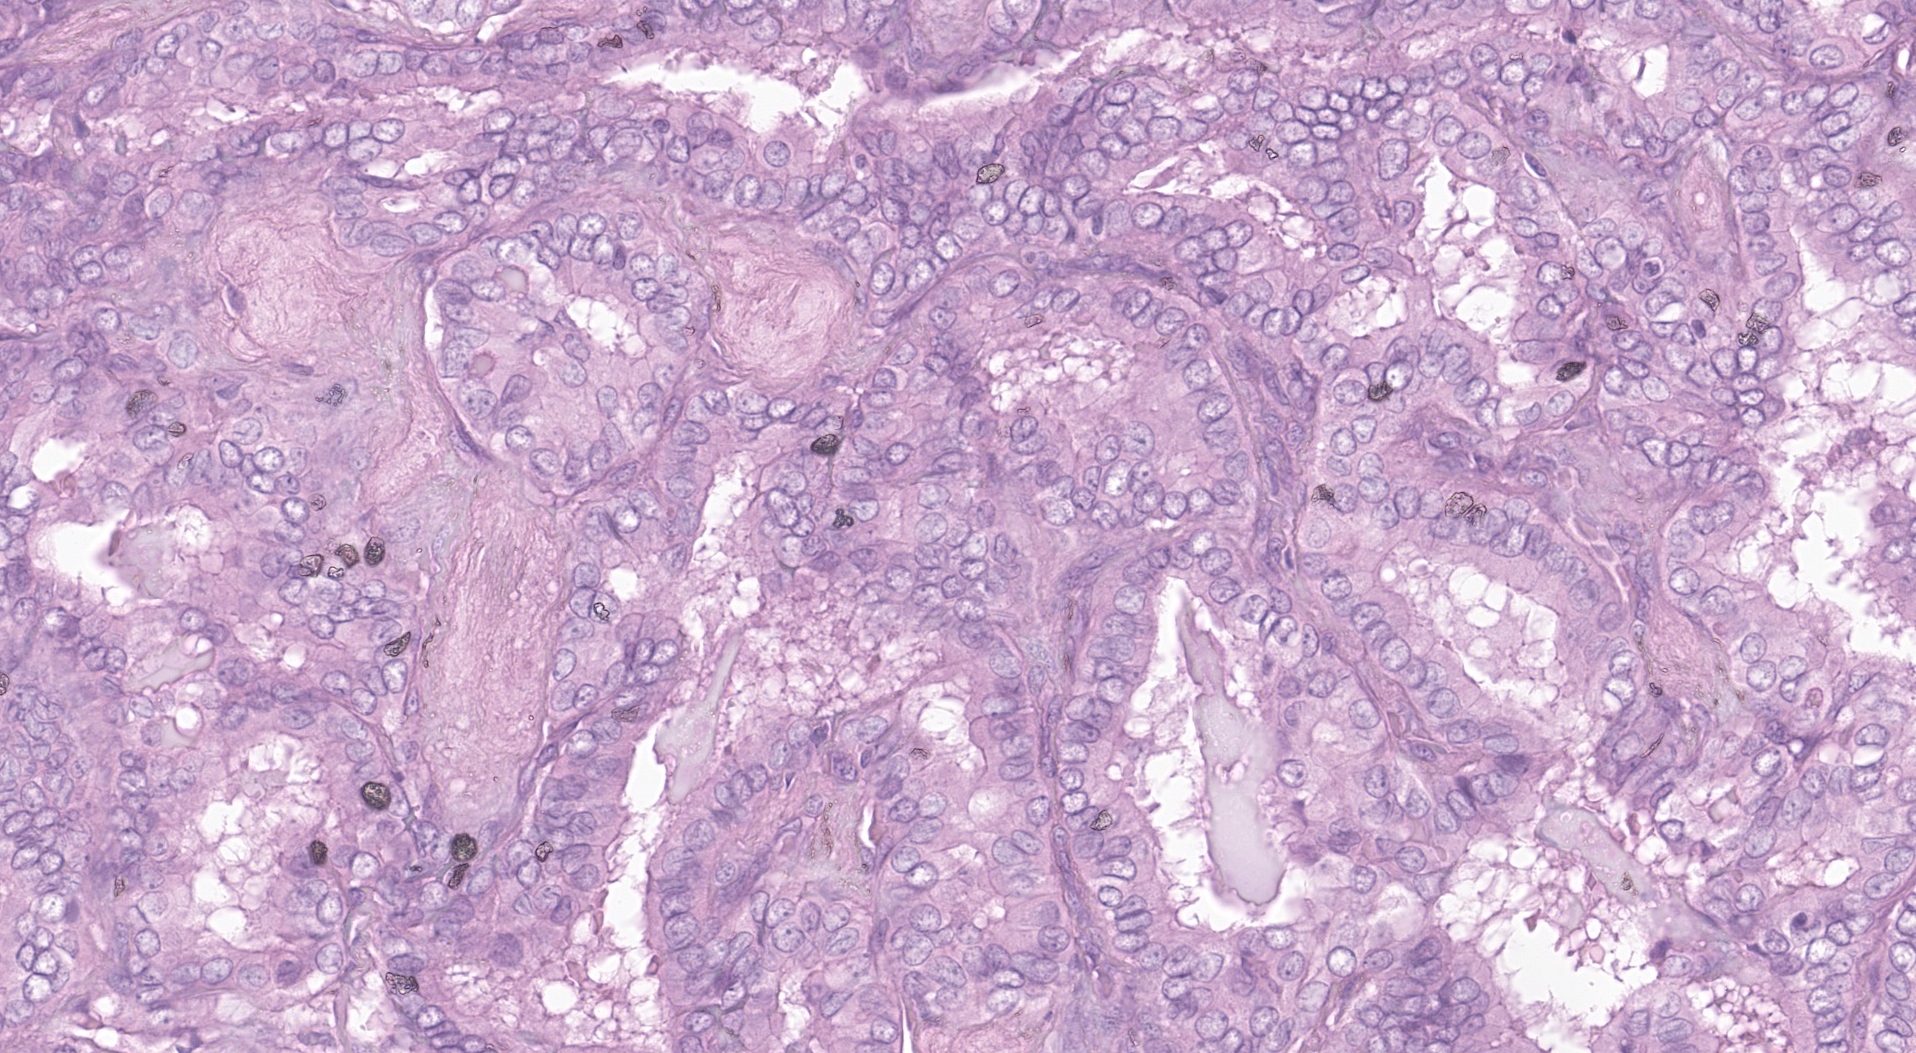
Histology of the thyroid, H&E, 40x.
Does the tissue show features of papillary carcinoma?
Yes. The tissue shows features of papillary thyroid carcinoma.